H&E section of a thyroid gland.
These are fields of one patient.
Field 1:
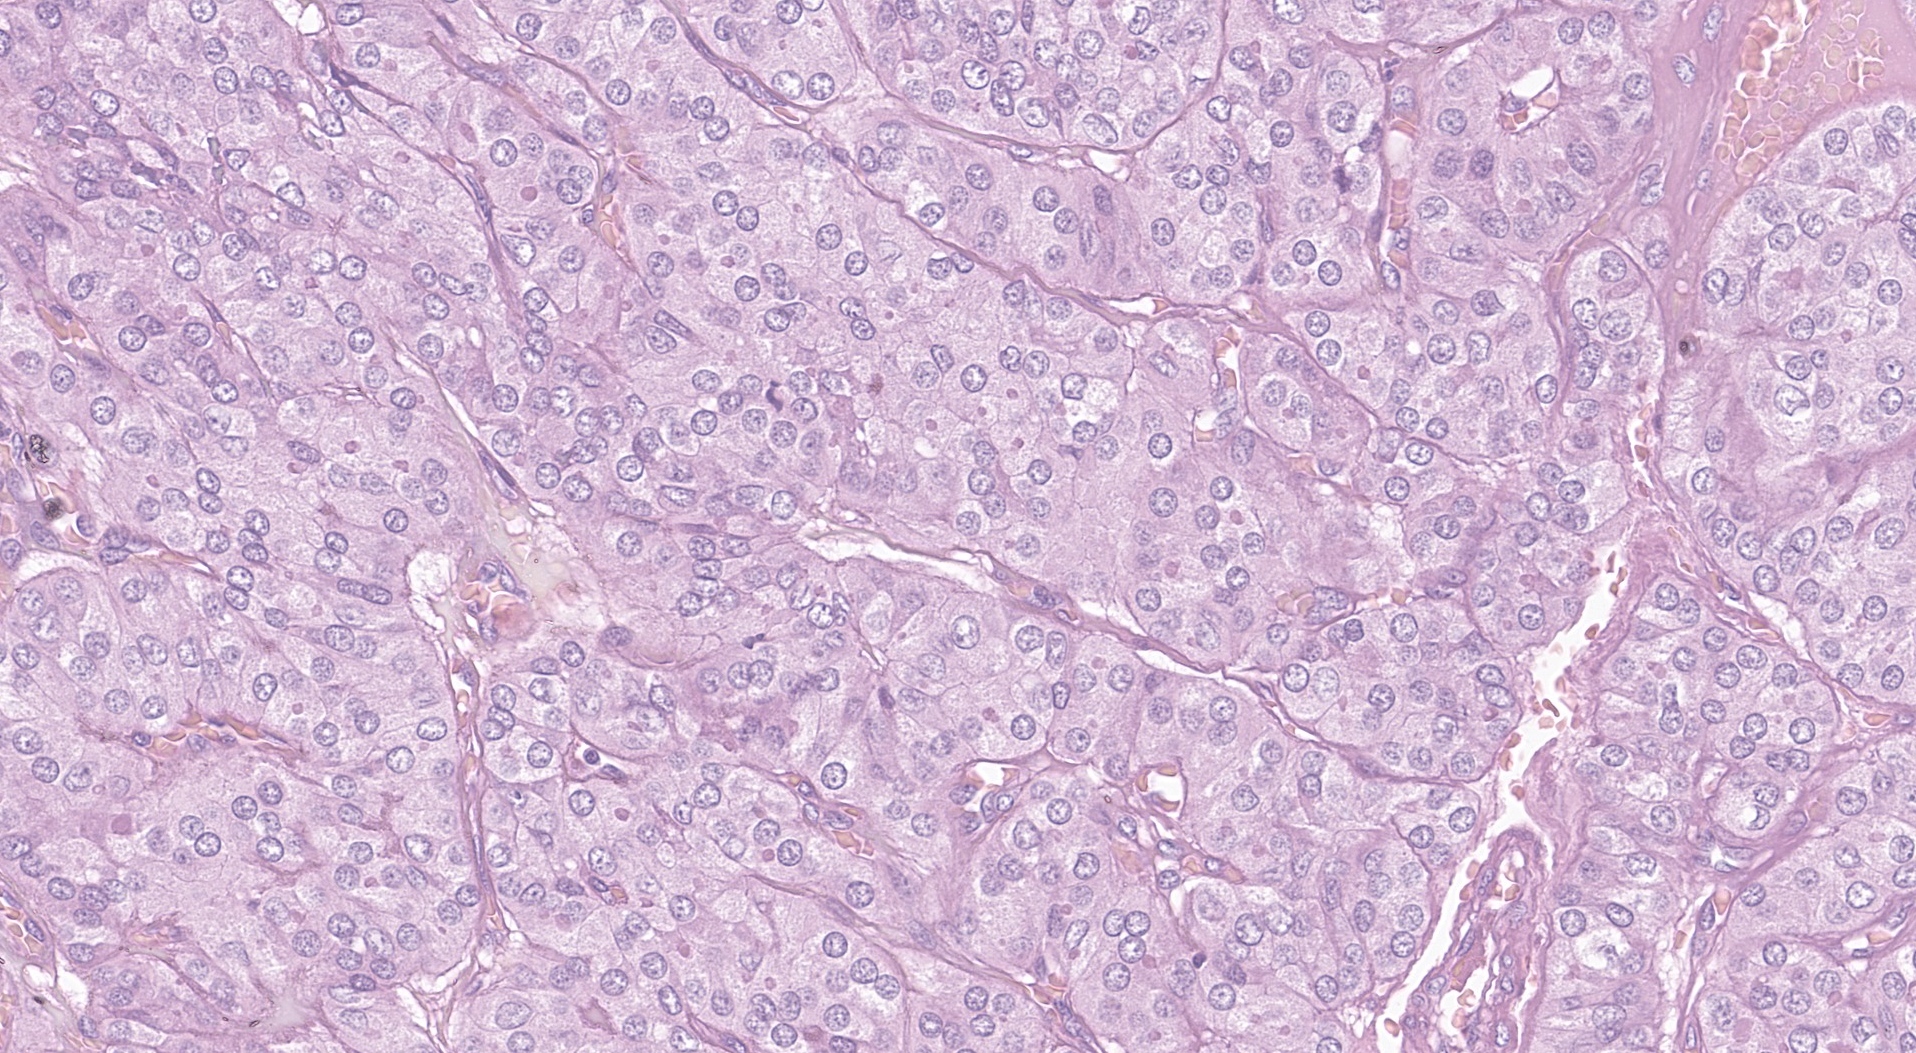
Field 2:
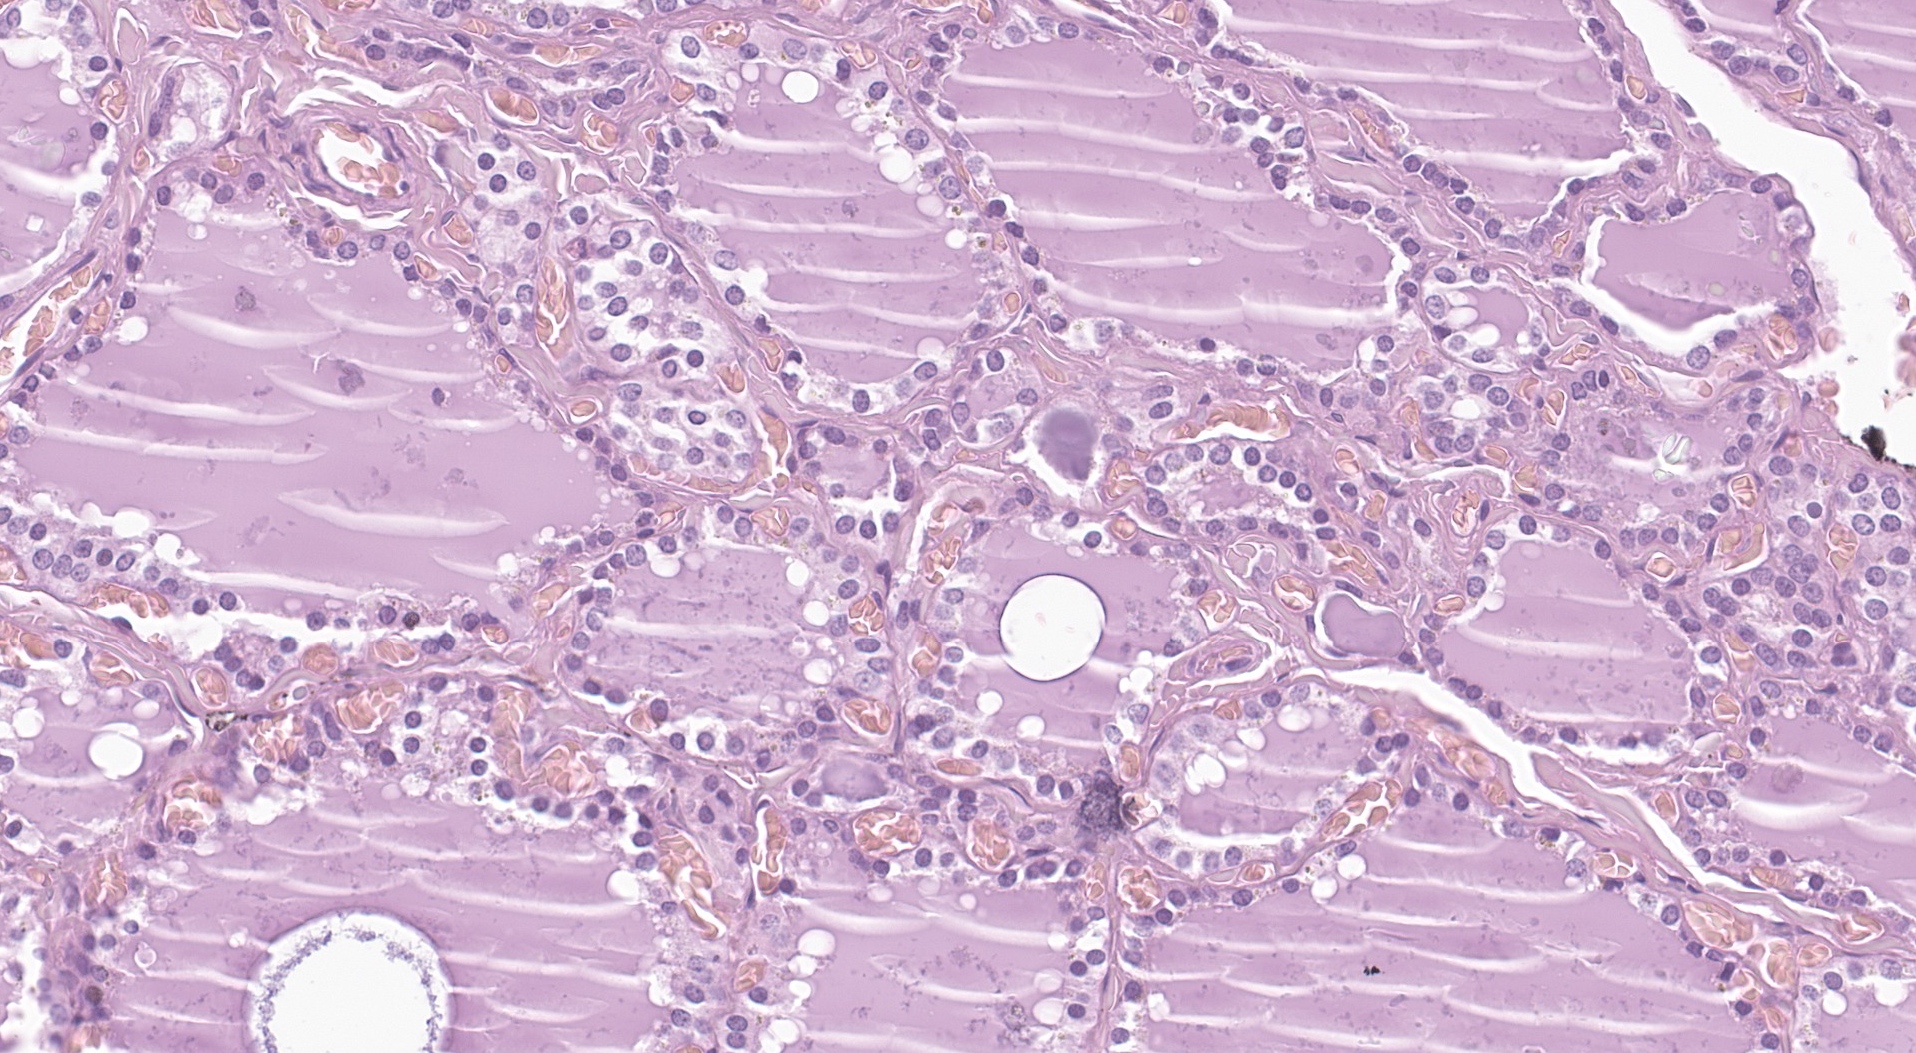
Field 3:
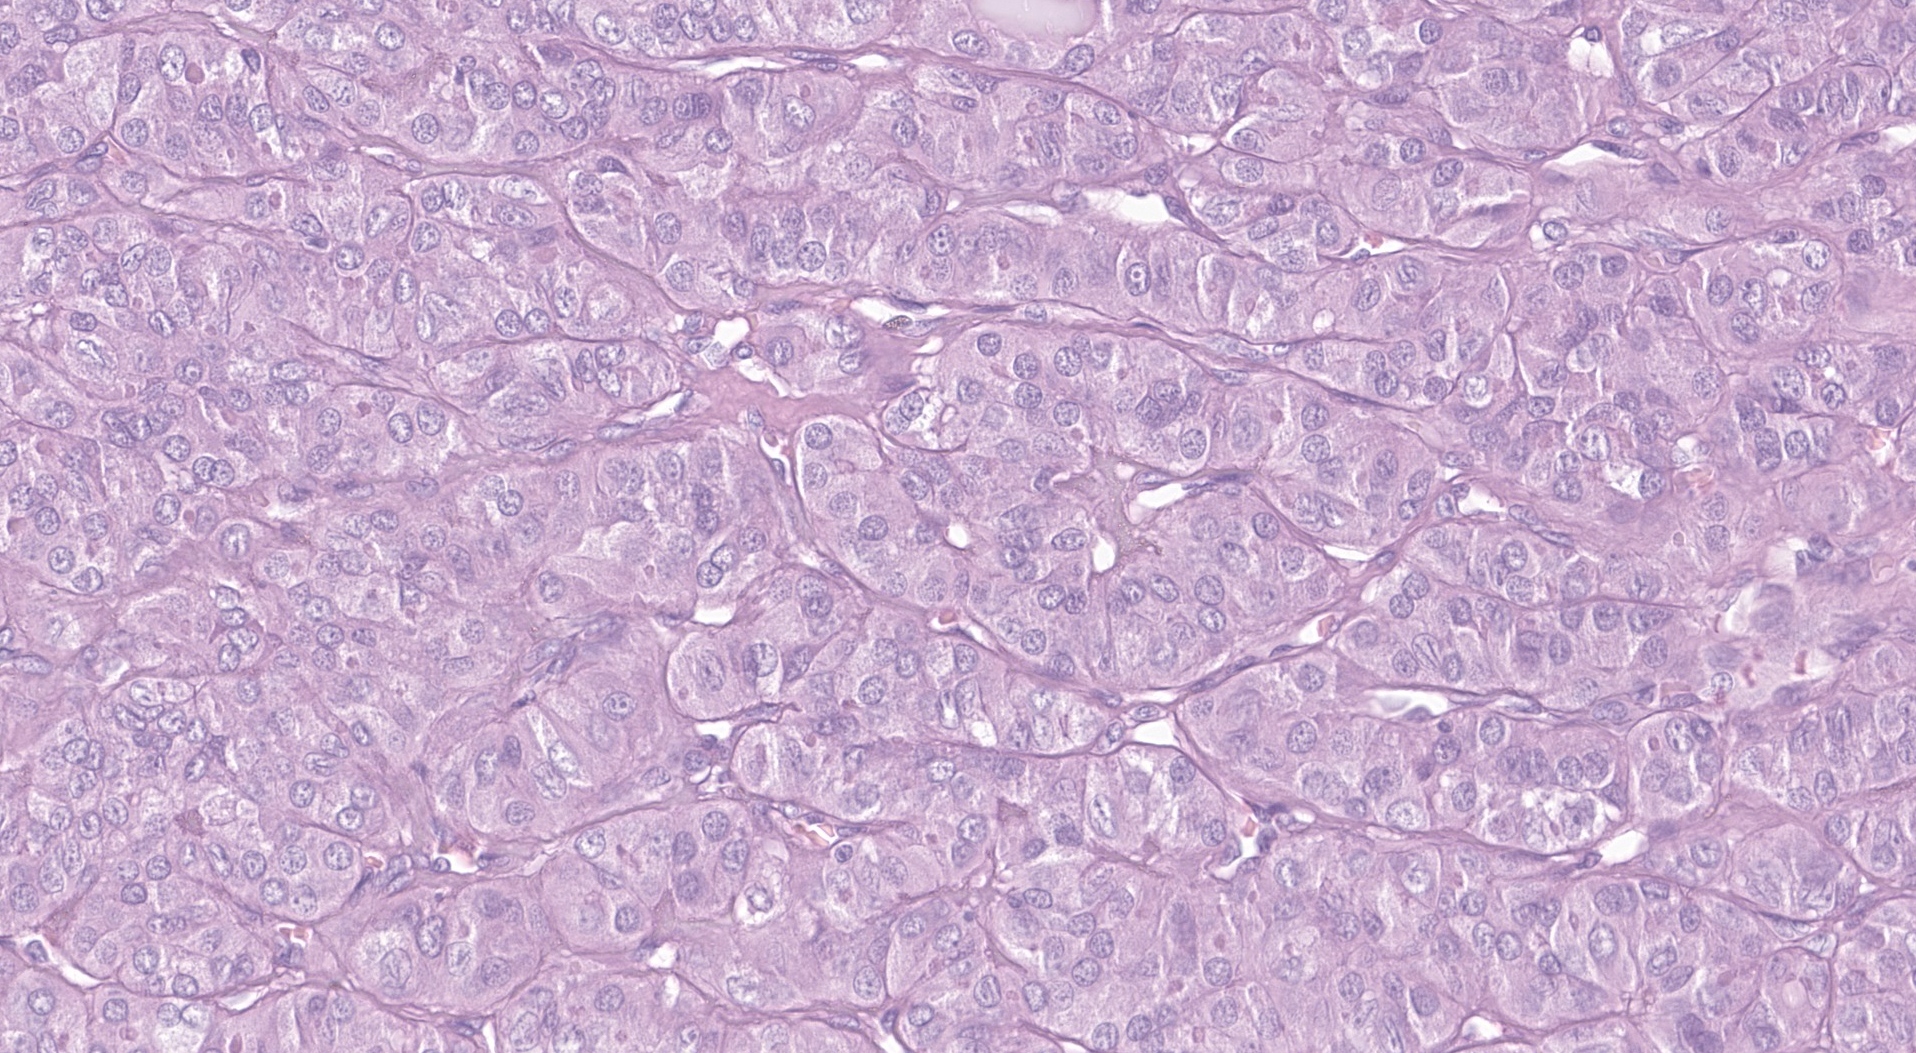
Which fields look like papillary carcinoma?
Fields 1 and 3.